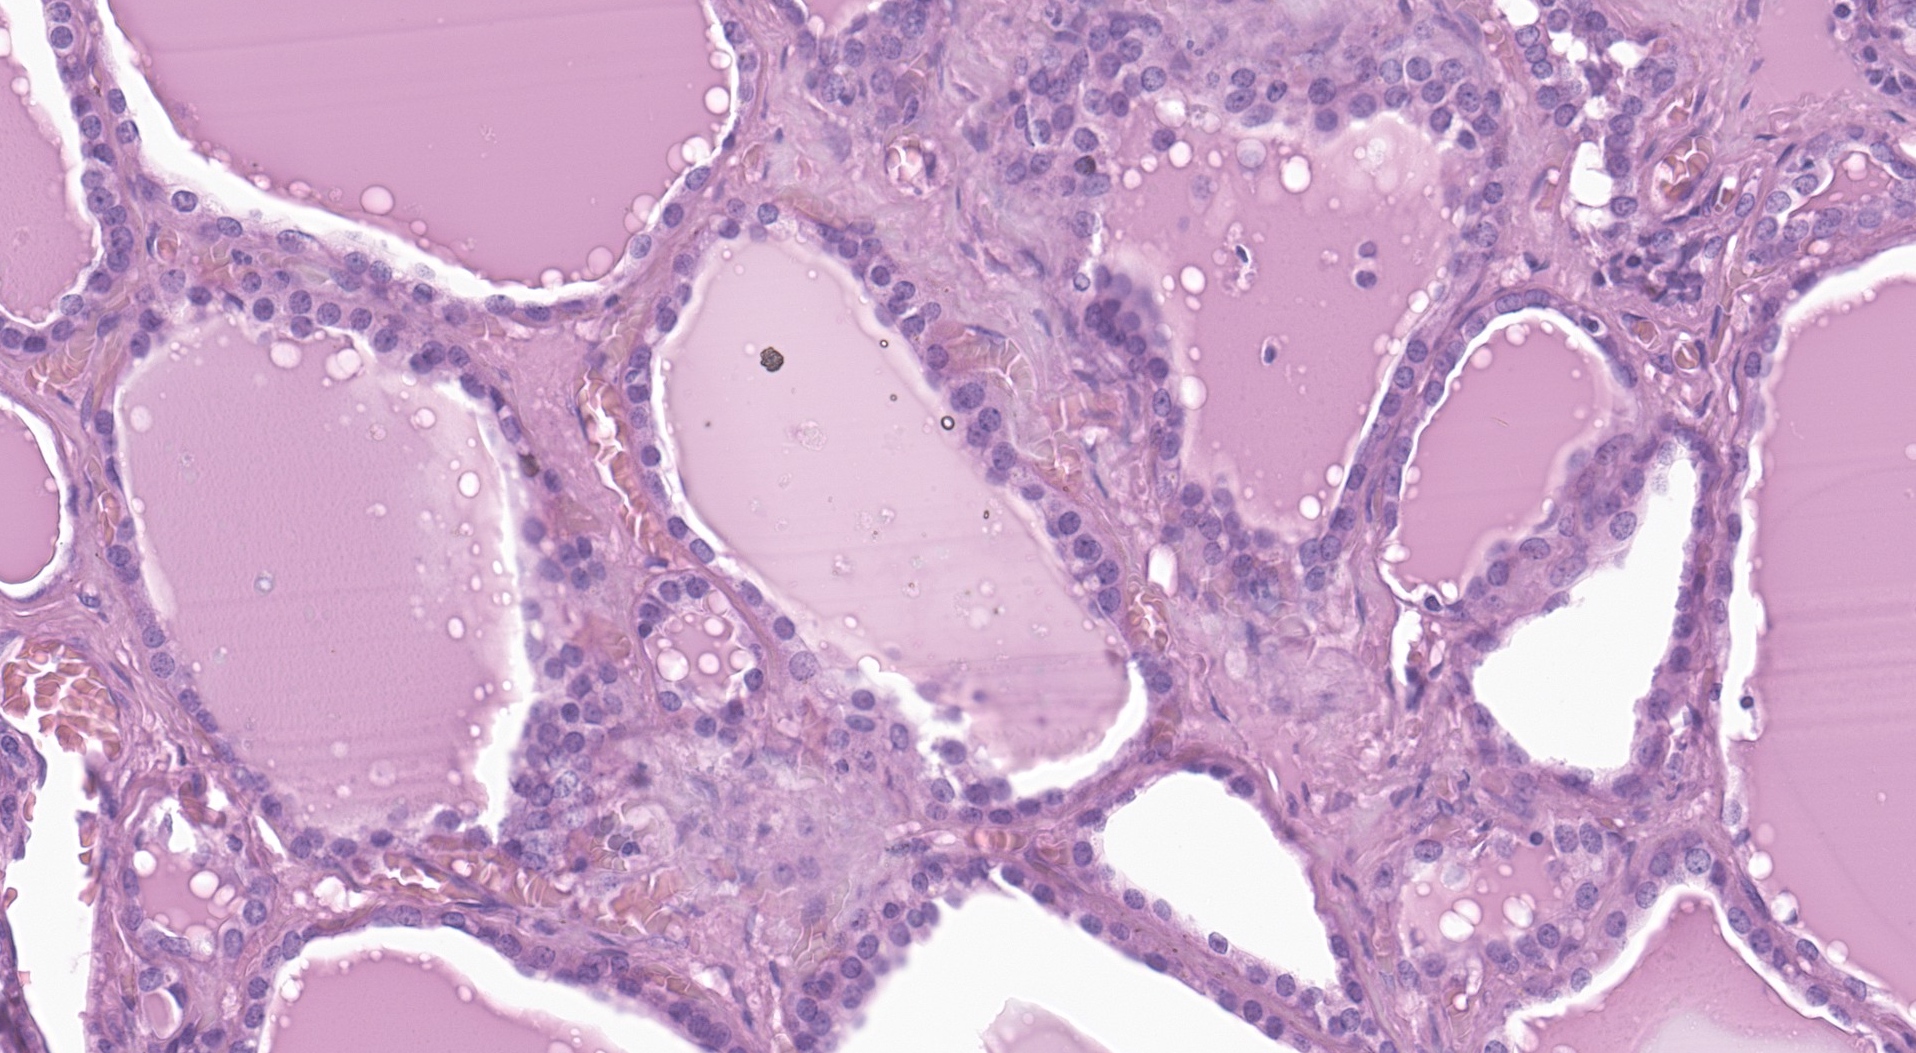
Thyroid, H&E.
There are no features of papillary thyroid carcinoma.